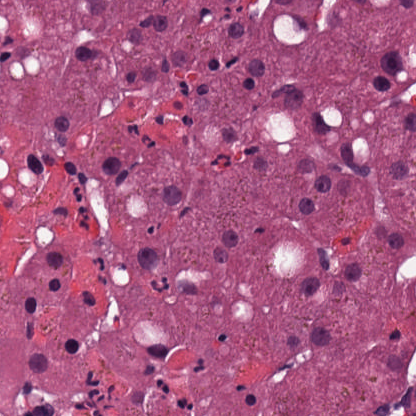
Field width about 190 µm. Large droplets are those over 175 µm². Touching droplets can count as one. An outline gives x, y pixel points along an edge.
Liver histology, H&E.
Steatosis: about 2.7% of the tissue area
Pattern: mostly small droplets by area
Droplets: 1 large droplet (about 0.5% of the tissue) and about 20 small droplets
Large droplet:
(282, 242) (275, 247) (274, 253) (271, 259) (271, 268) (280, 274) (281, 276) (288, 276) (292, 274) (302, 264) (303, 249) (297, 244) (292, 242)